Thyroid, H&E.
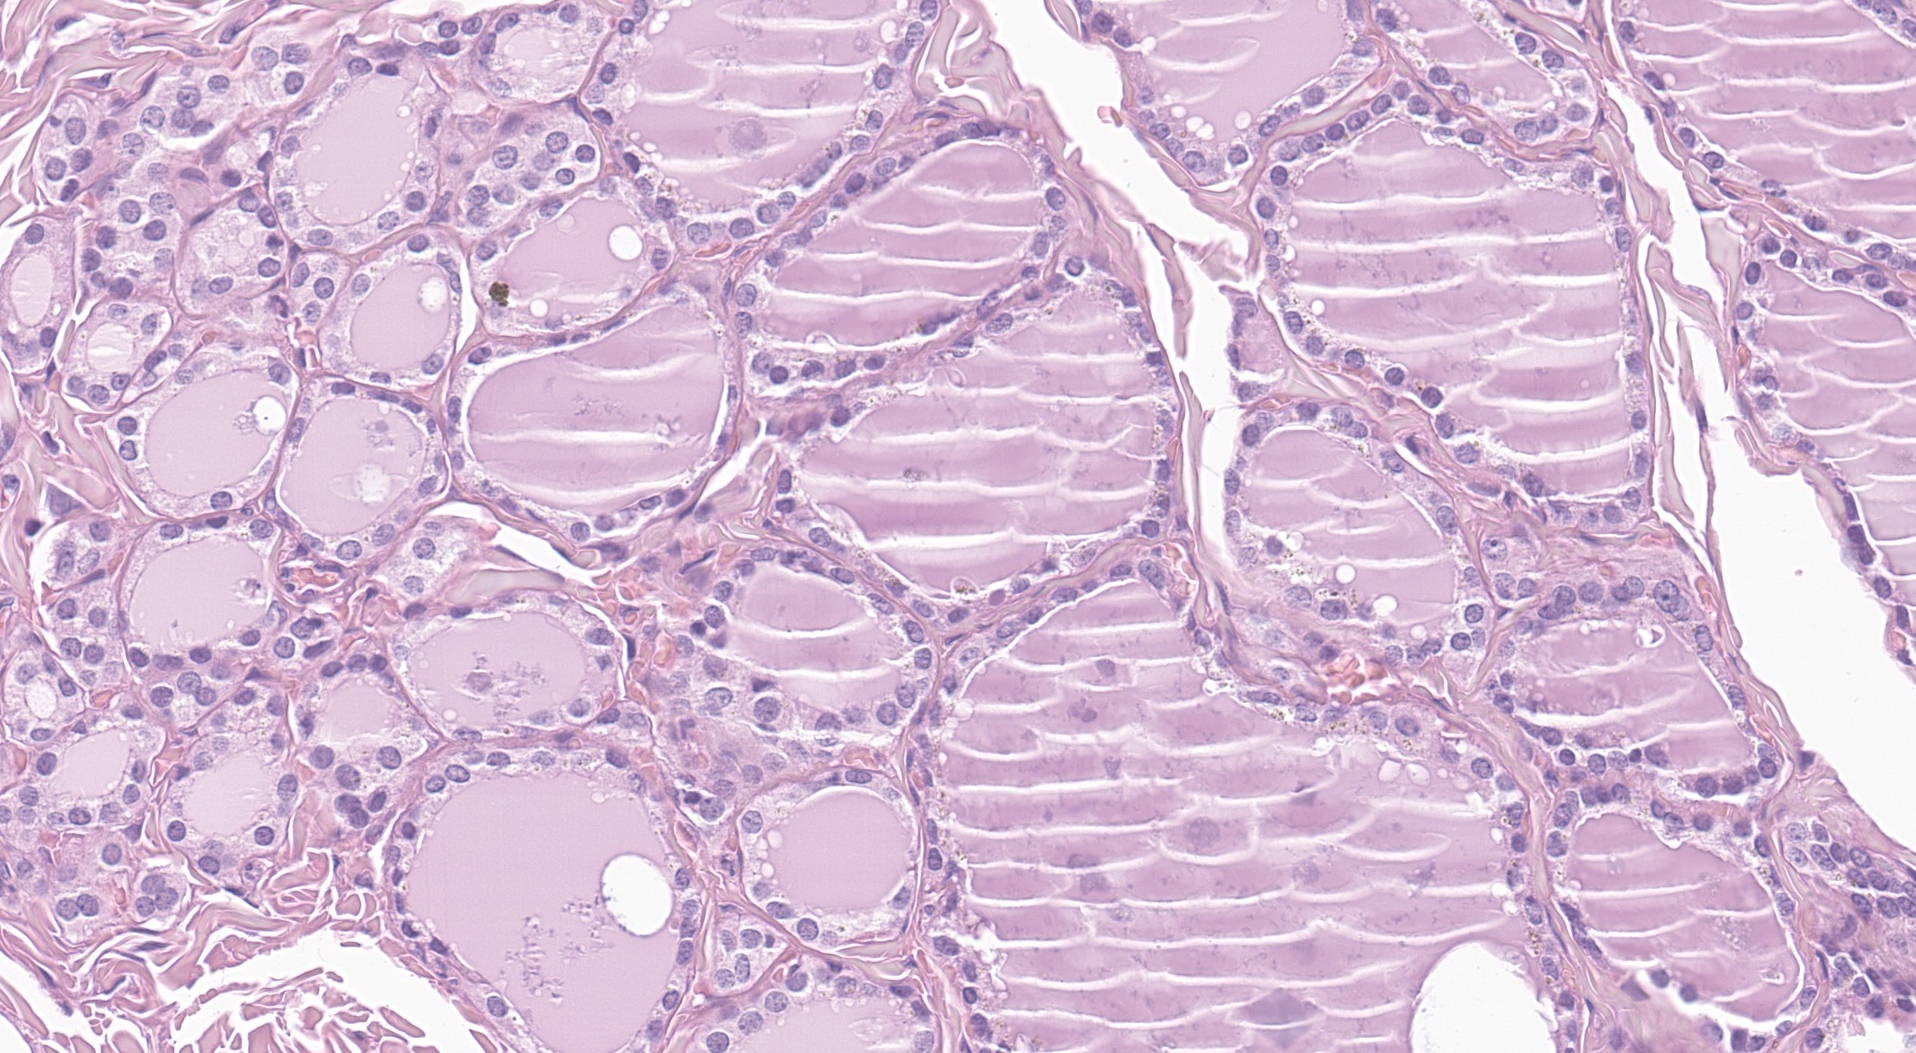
This thyroid tissue does not look like papillary carcinoma.